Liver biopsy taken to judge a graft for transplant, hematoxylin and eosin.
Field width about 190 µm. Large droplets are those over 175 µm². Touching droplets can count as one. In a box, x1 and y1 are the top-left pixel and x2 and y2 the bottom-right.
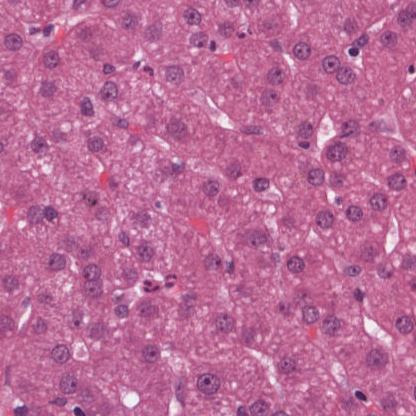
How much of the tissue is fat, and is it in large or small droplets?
Under 0.5%.
Only small droplets, 10 in all.